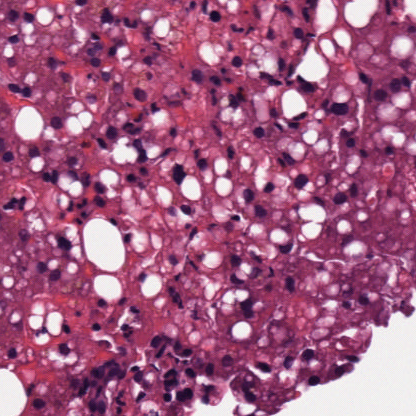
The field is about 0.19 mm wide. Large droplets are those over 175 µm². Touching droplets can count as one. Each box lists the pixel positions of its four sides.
Liver histology, H&E.
Fat droplets take up about 9% of the tissue in this field, mostly small droplets by area: 3 large fat droplets (about 2.3% of the tissue) and about 65 small fat droplets.
The large fat droplets:
left=0, top=369, right=24, bottom=415
left=85, top=220, right=124, bottom=270
left=297, top=36, right=334, bottom=84